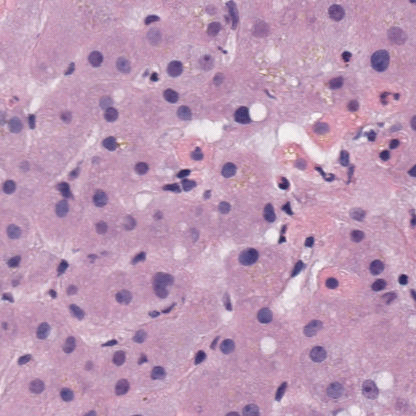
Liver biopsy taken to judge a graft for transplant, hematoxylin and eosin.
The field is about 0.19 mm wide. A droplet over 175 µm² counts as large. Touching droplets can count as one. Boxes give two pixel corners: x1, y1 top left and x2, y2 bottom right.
Fat droplets take up about 0.8% of the tissue in this field, only small droplets, 9 in all.